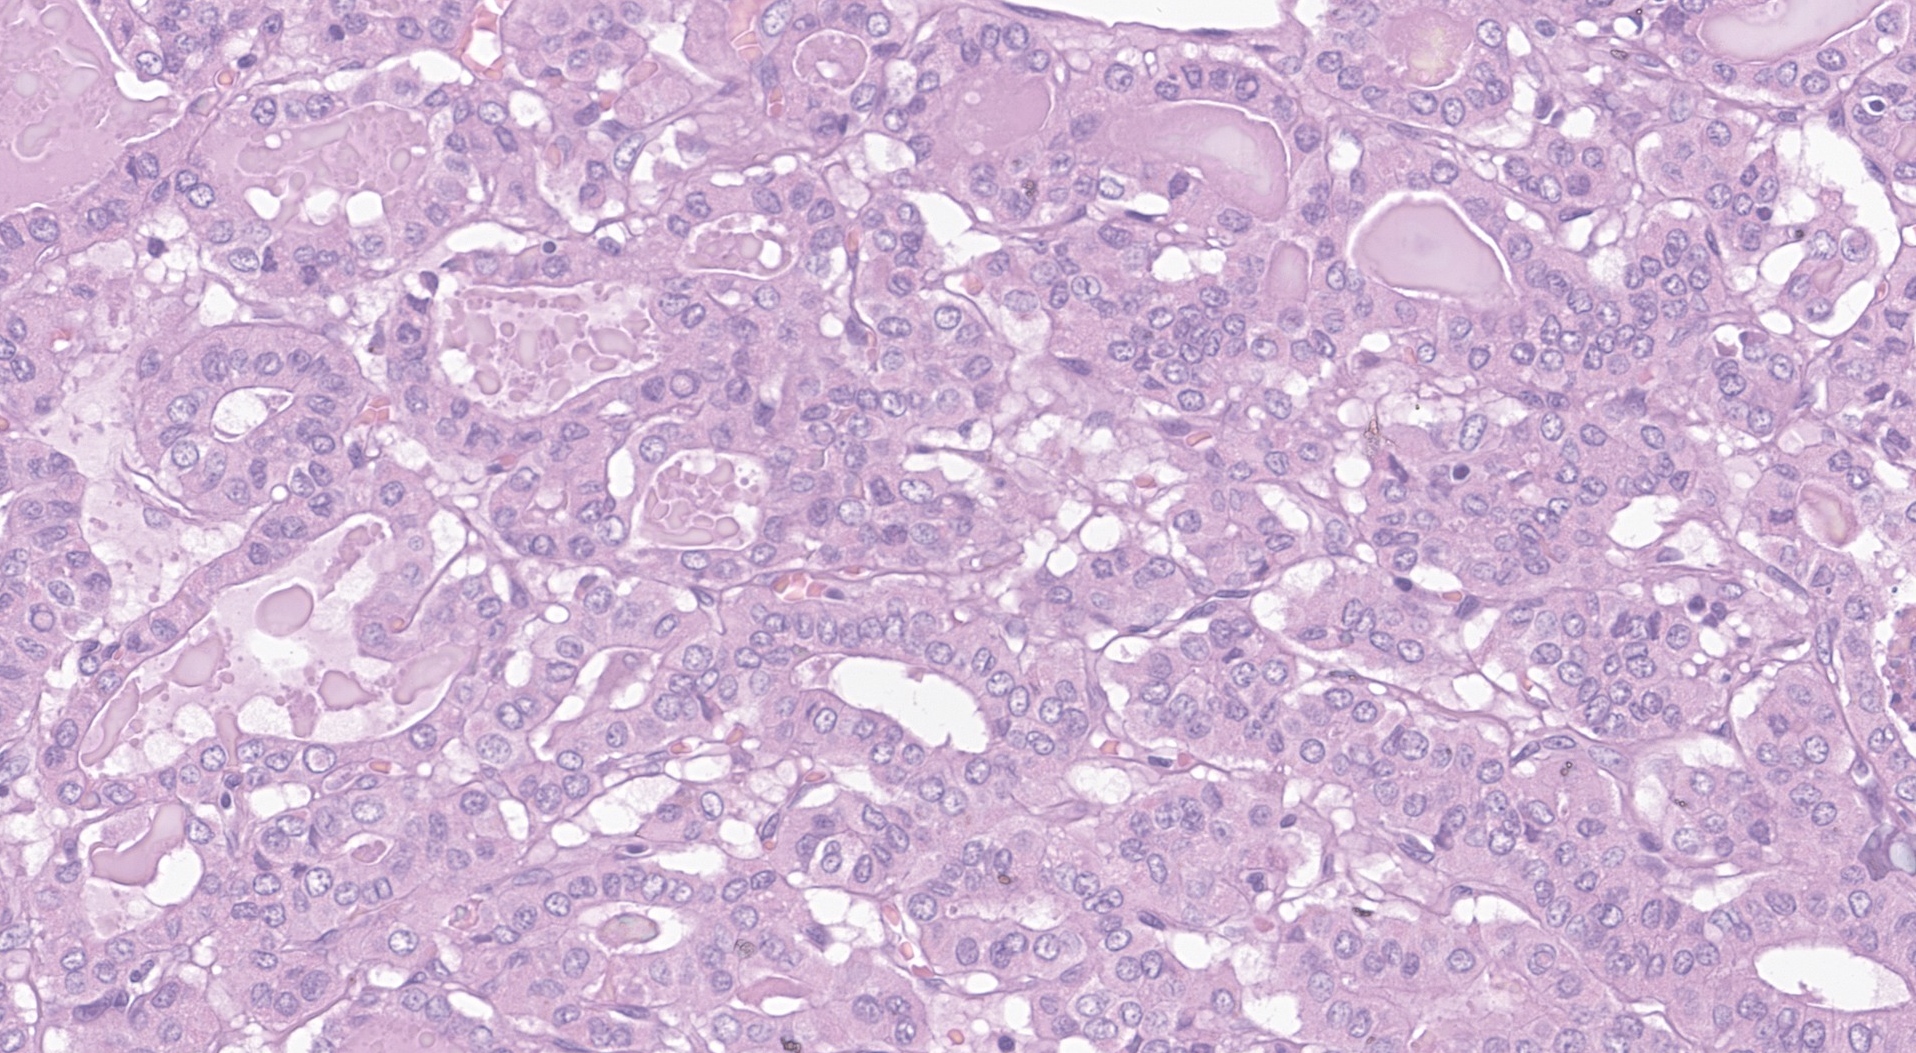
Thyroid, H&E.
The tissue shows features of papillary thyroid carcinoma.